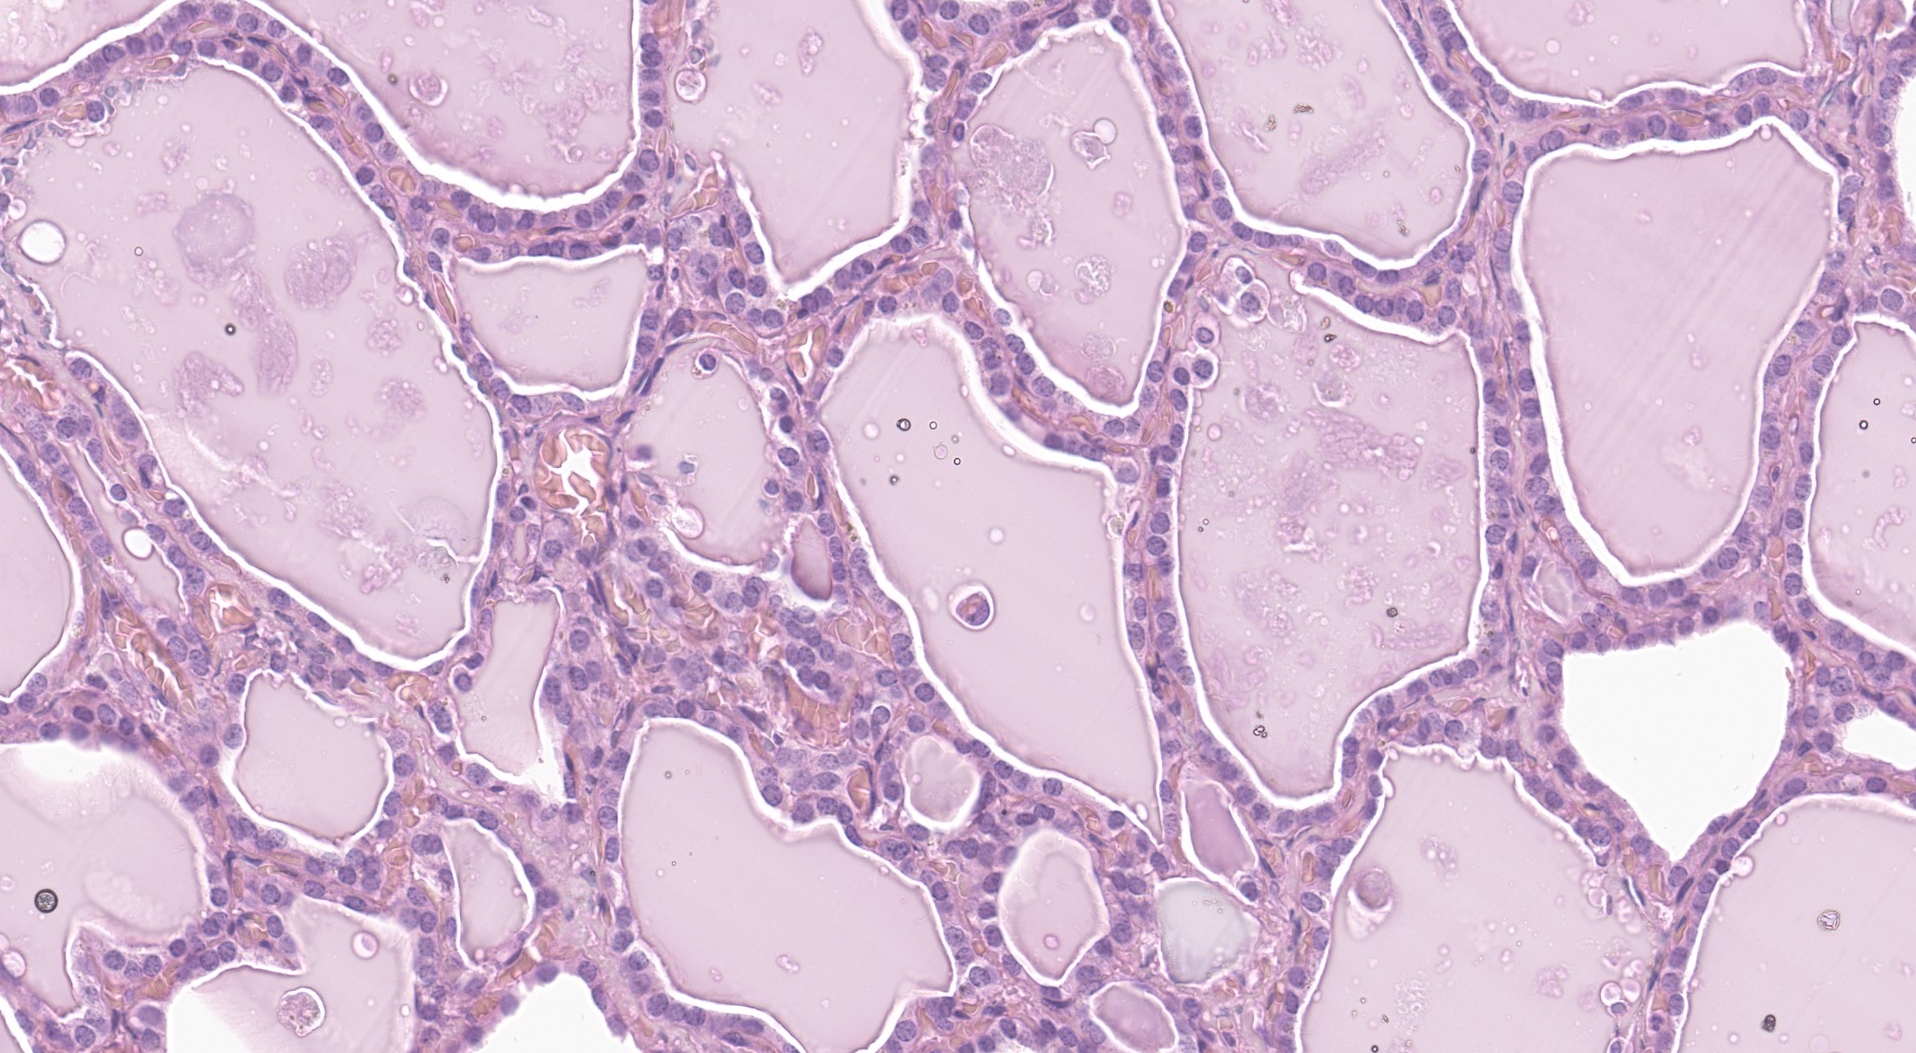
H&E section of a thyroid gland.
There are no features of papillary thyroid carcinoma.